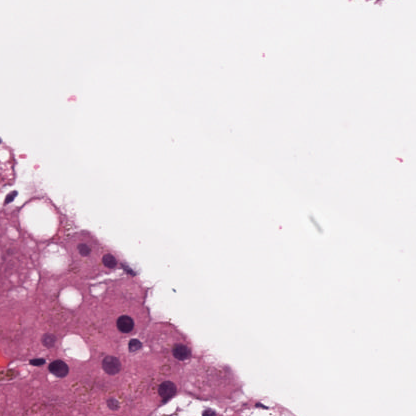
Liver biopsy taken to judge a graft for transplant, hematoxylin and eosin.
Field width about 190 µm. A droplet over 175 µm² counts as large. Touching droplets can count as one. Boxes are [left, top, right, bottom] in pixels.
Fat droplets take up about 7% of the tissue in this field, a mix of large and small droplets: 1 large droplet (about 3% of the tissue) and 6 small droplets.